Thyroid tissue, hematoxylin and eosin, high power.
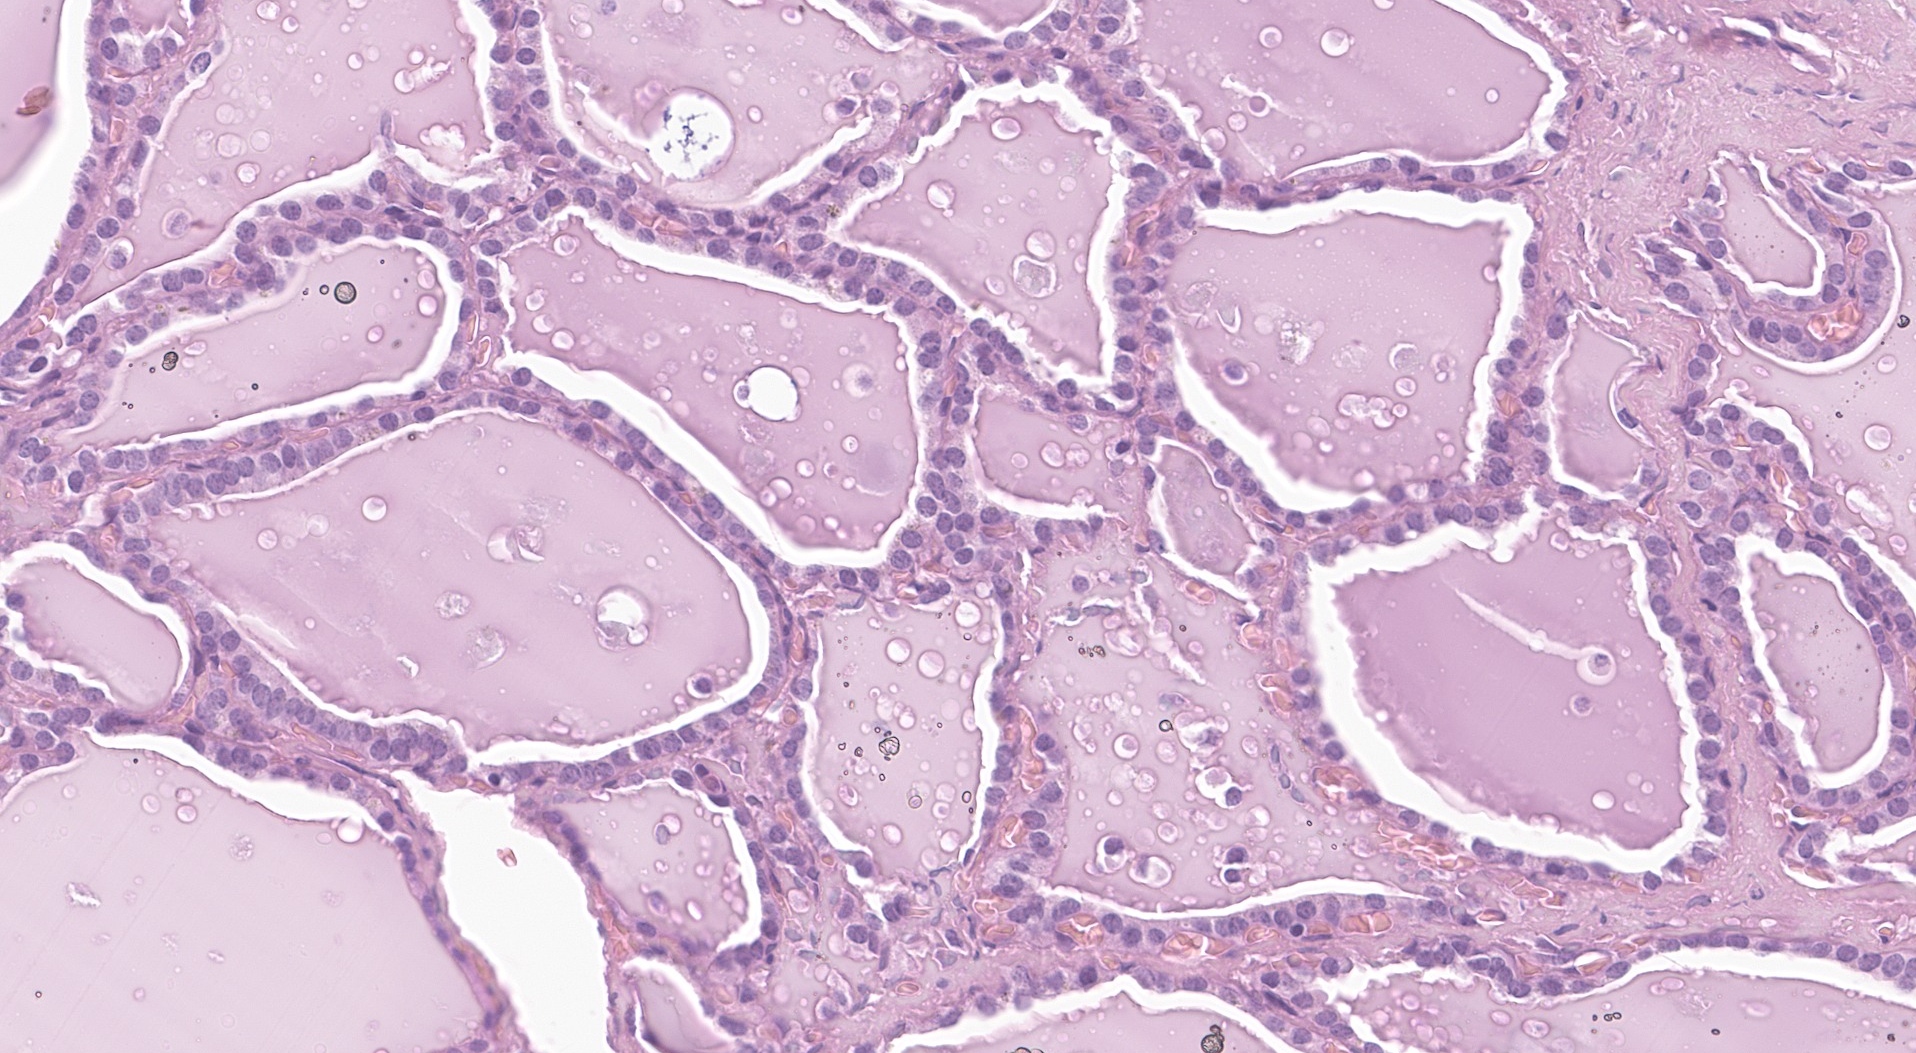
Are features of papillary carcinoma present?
No. Features of papillary thyroid carcinoma are not seen.